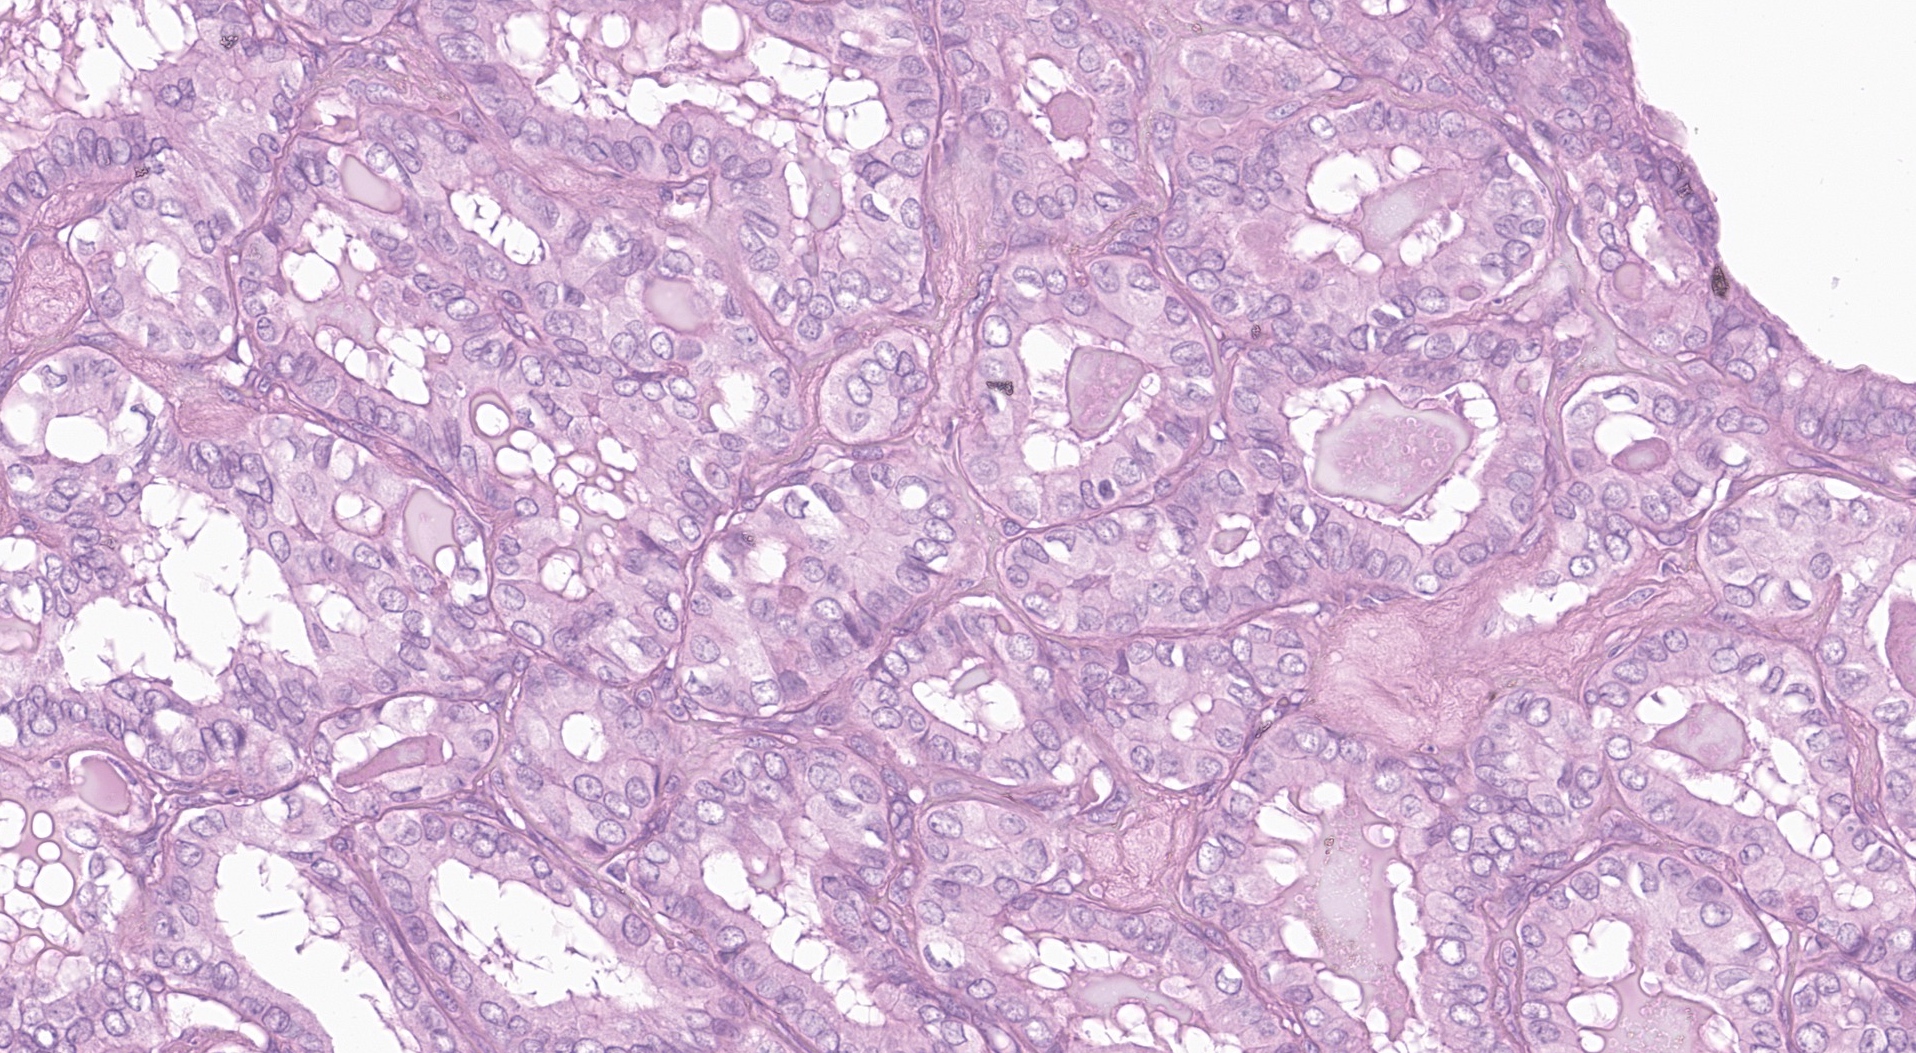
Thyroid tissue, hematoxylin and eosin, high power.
The tissue shows features of papillary thyroid carcinoma.